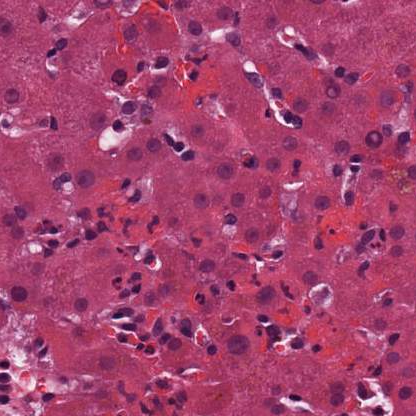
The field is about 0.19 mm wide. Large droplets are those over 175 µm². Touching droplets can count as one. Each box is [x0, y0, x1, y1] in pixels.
Donor liver biopsy, H&E.
Fat droplets take up under 0.5% of the tissue in this field, only small droplets, 4 in all.